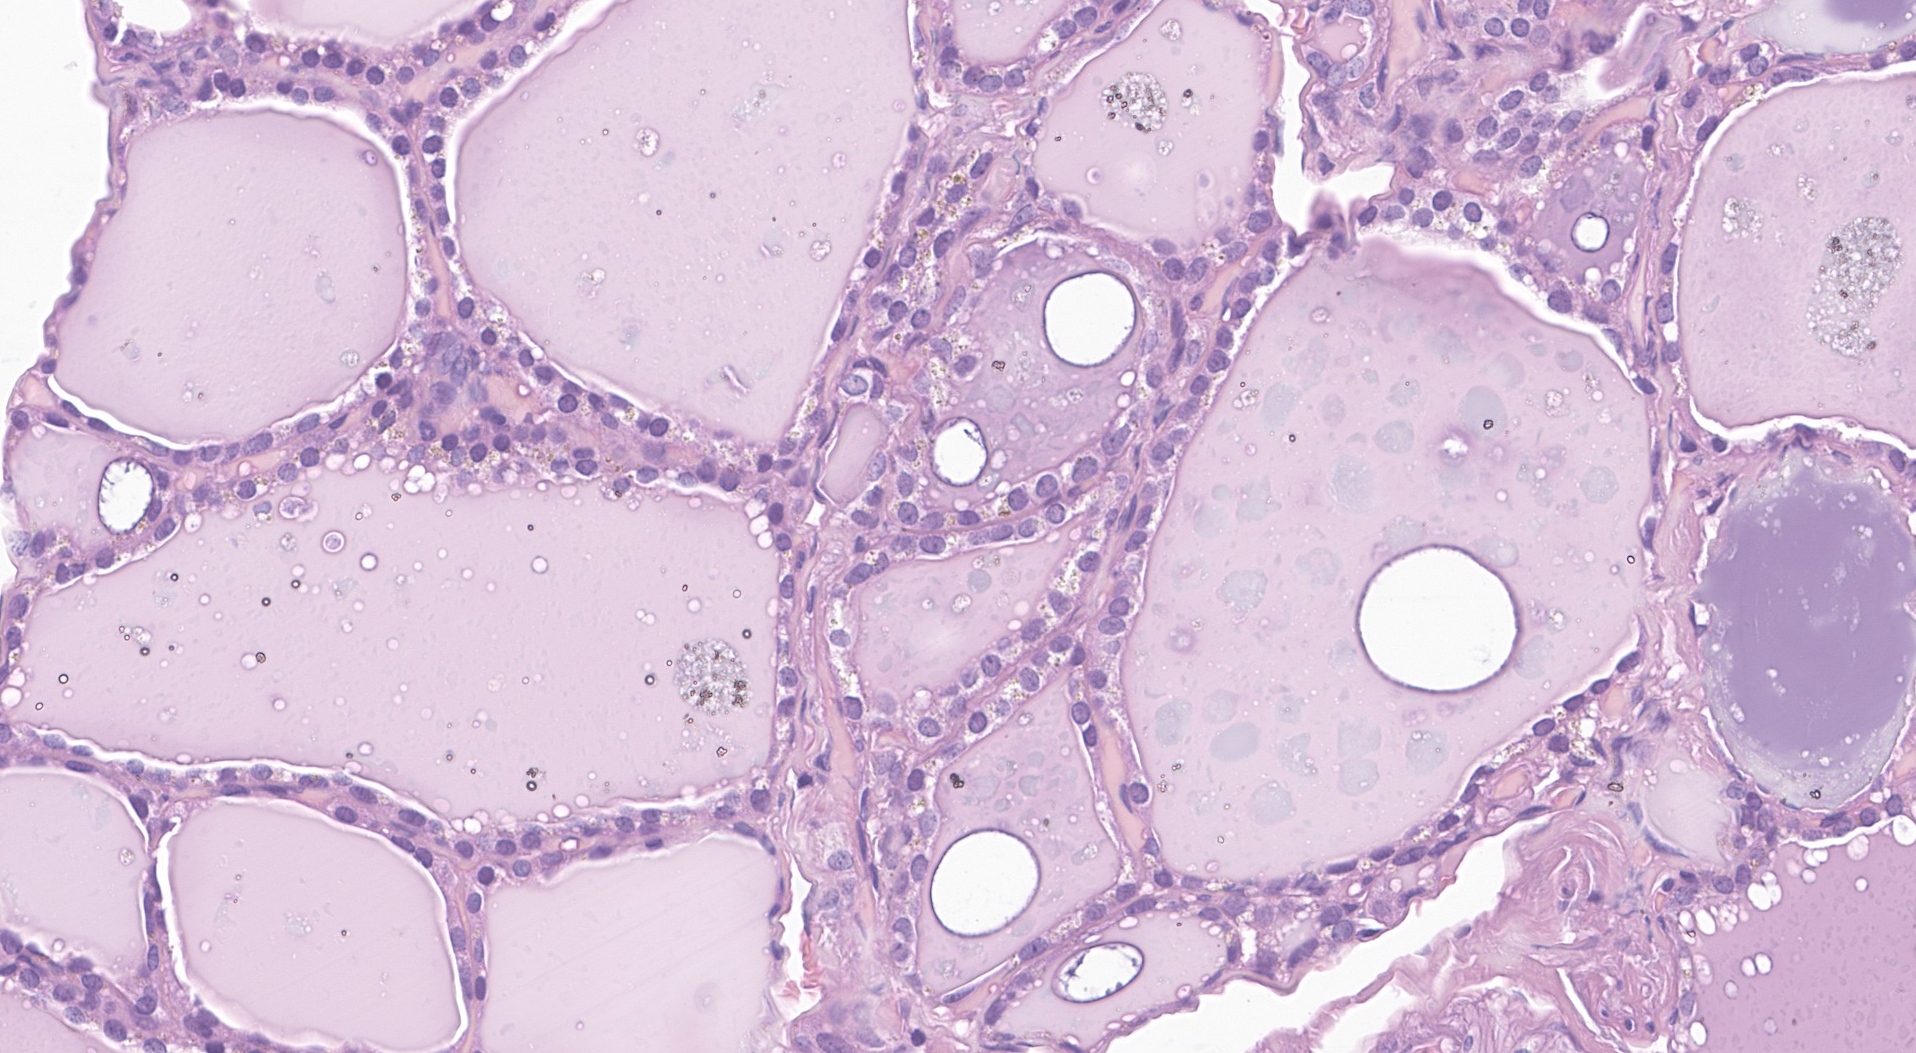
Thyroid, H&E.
Microscopy: thyroid tissue without features of papillary carcinoma.